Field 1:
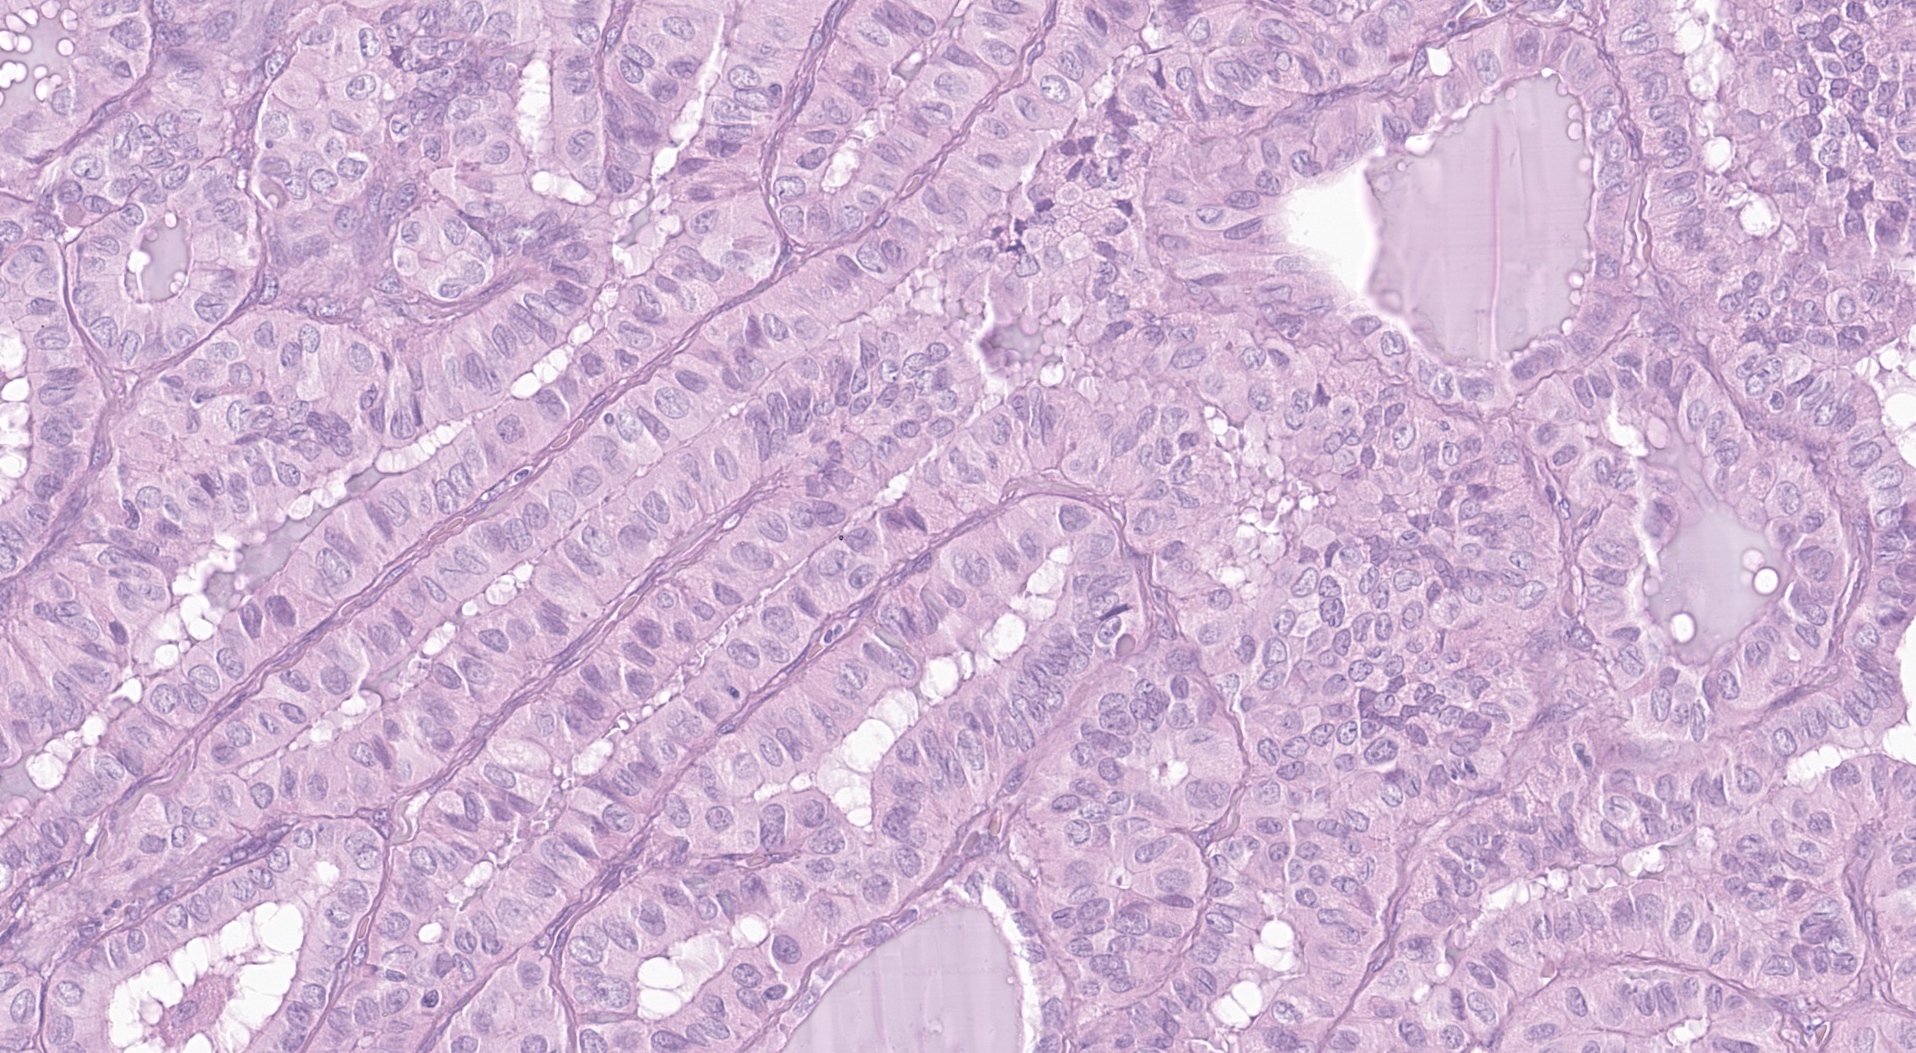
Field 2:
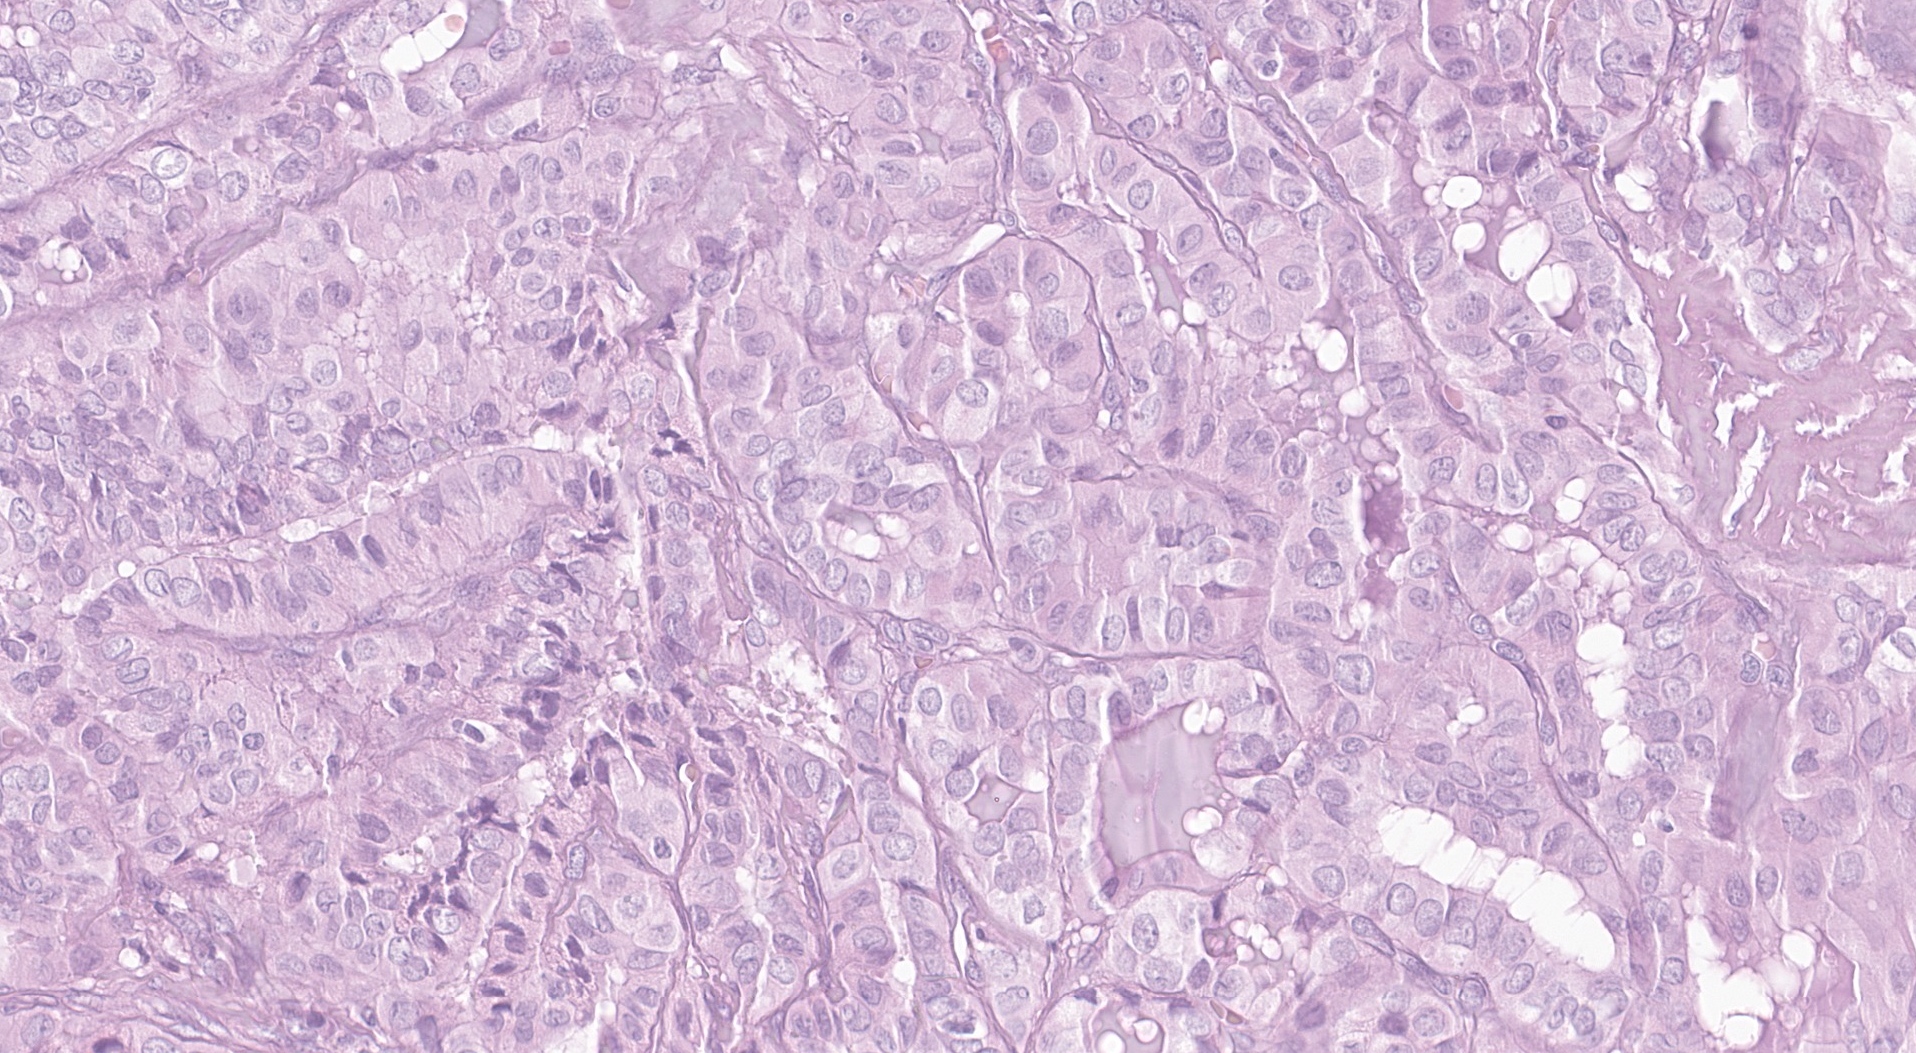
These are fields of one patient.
Thyroid tissue, hematoxylin and eosin, high power.
The appearance is that of papillary thyroid carcinoma.